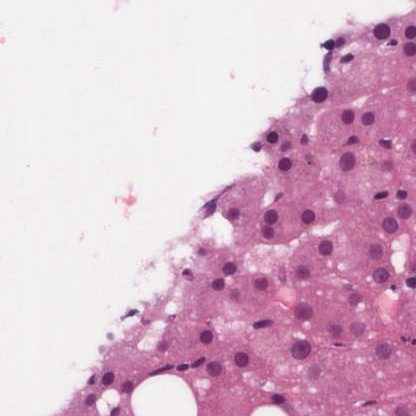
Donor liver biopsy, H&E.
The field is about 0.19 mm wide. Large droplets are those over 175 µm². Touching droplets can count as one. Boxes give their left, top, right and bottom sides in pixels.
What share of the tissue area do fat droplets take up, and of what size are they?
About 5%.
A mix of large and small droplets: 1 large droplet (about 2.6% of the tissue) and about 20 small droplets.